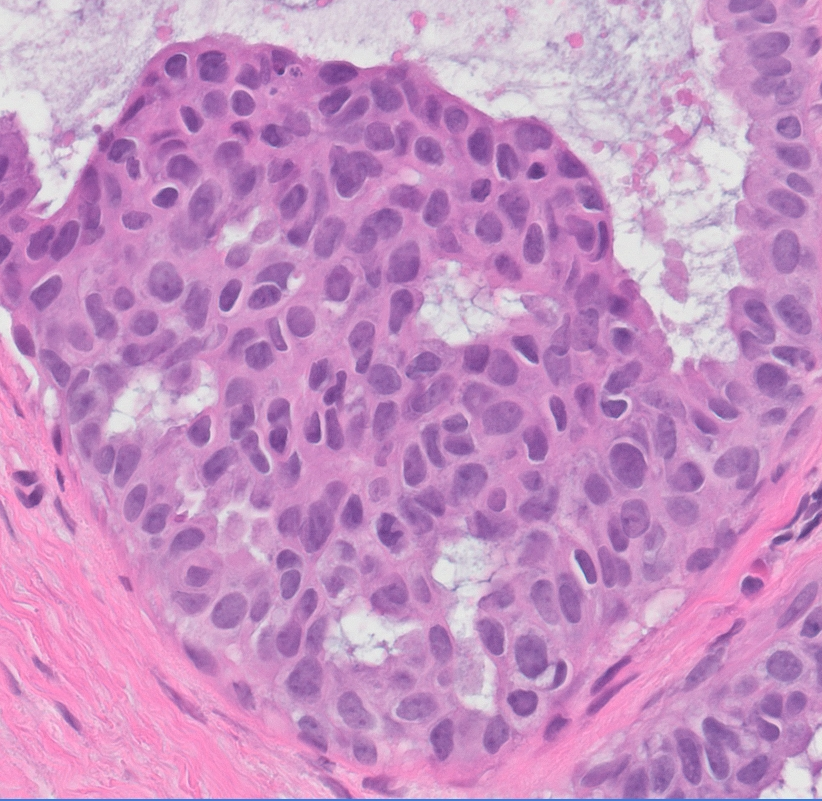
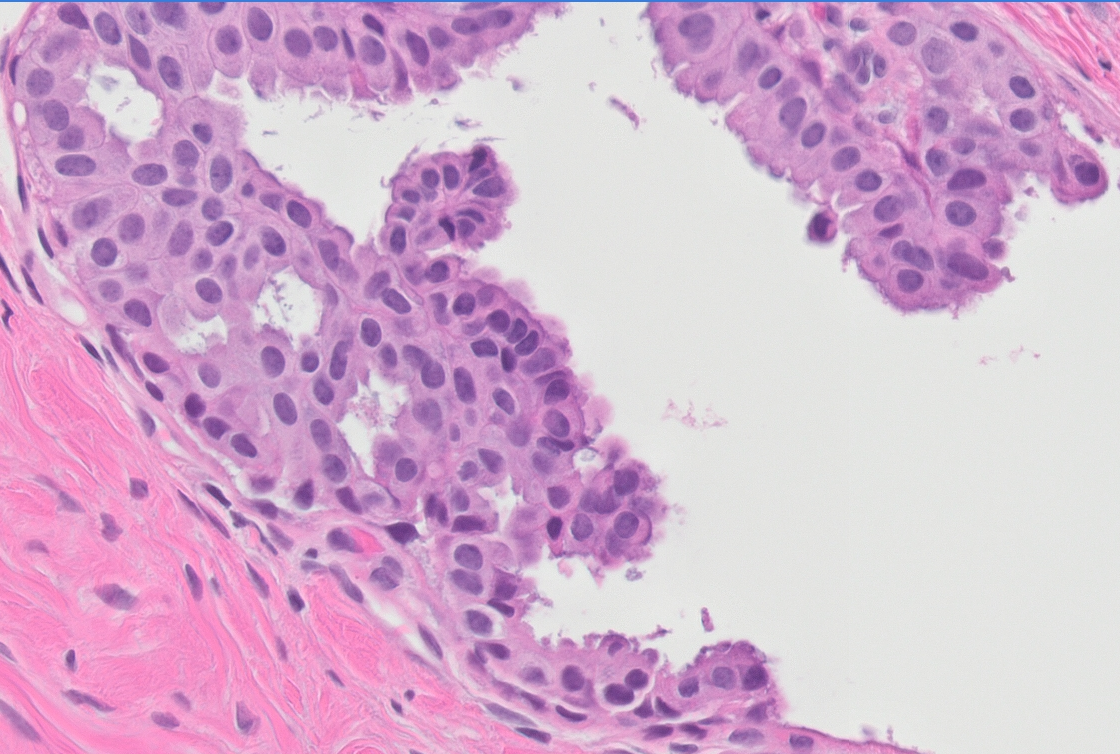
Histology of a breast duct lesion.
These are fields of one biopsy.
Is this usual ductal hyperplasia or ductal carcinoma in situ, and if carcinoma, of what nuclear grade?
Usual ductal hyperplasia (UDH).